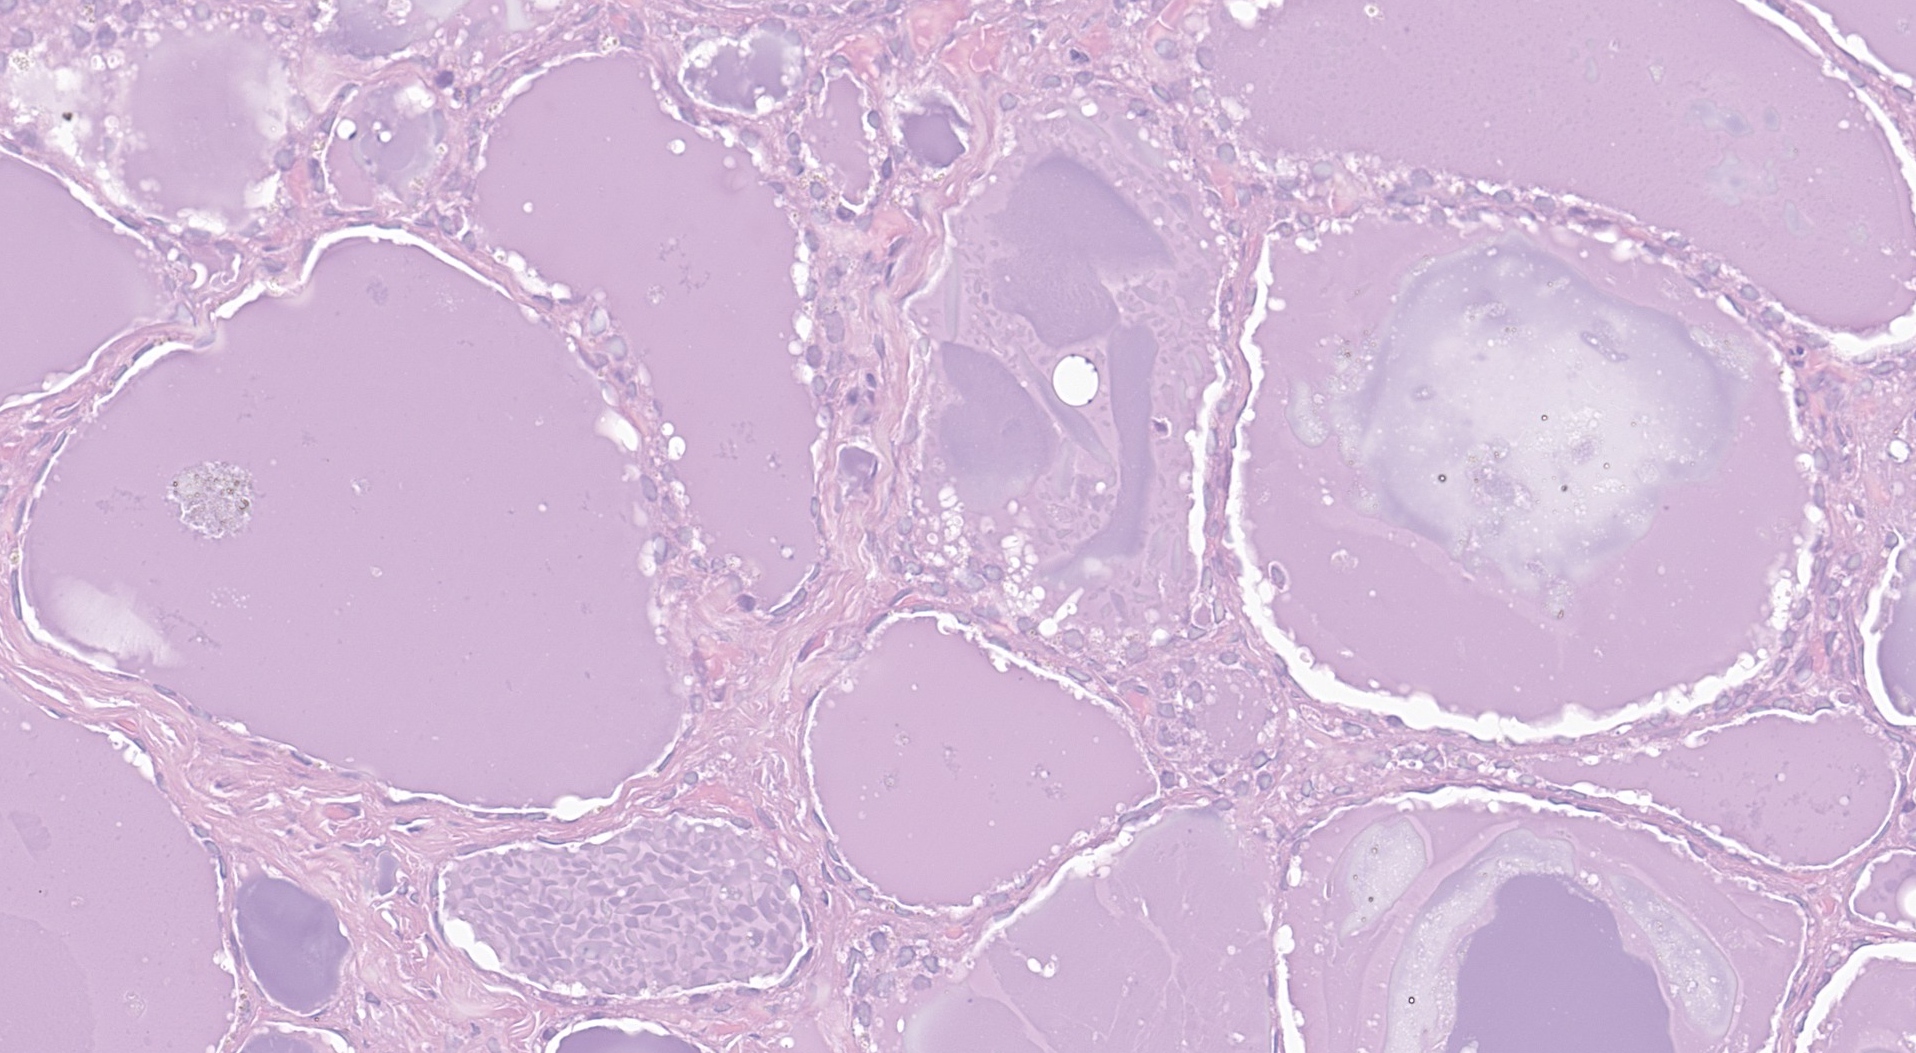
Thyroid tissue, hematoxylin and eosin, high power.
There are no features of papillary thyroid carcinoma.